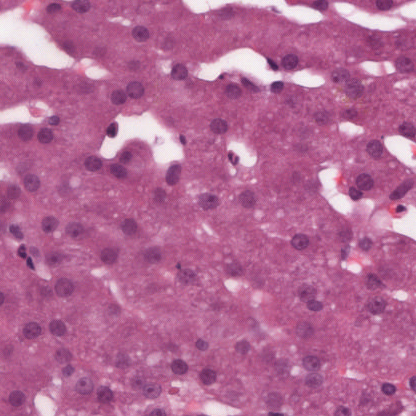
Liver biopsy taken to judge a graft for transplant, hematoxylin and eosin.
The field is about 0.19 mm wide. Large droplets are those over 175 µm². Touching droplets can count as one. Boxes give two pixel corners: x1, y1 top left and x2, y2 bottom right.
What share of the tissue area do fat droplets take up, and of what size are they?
About 0.6%.
Only small droplets, 12 in all.